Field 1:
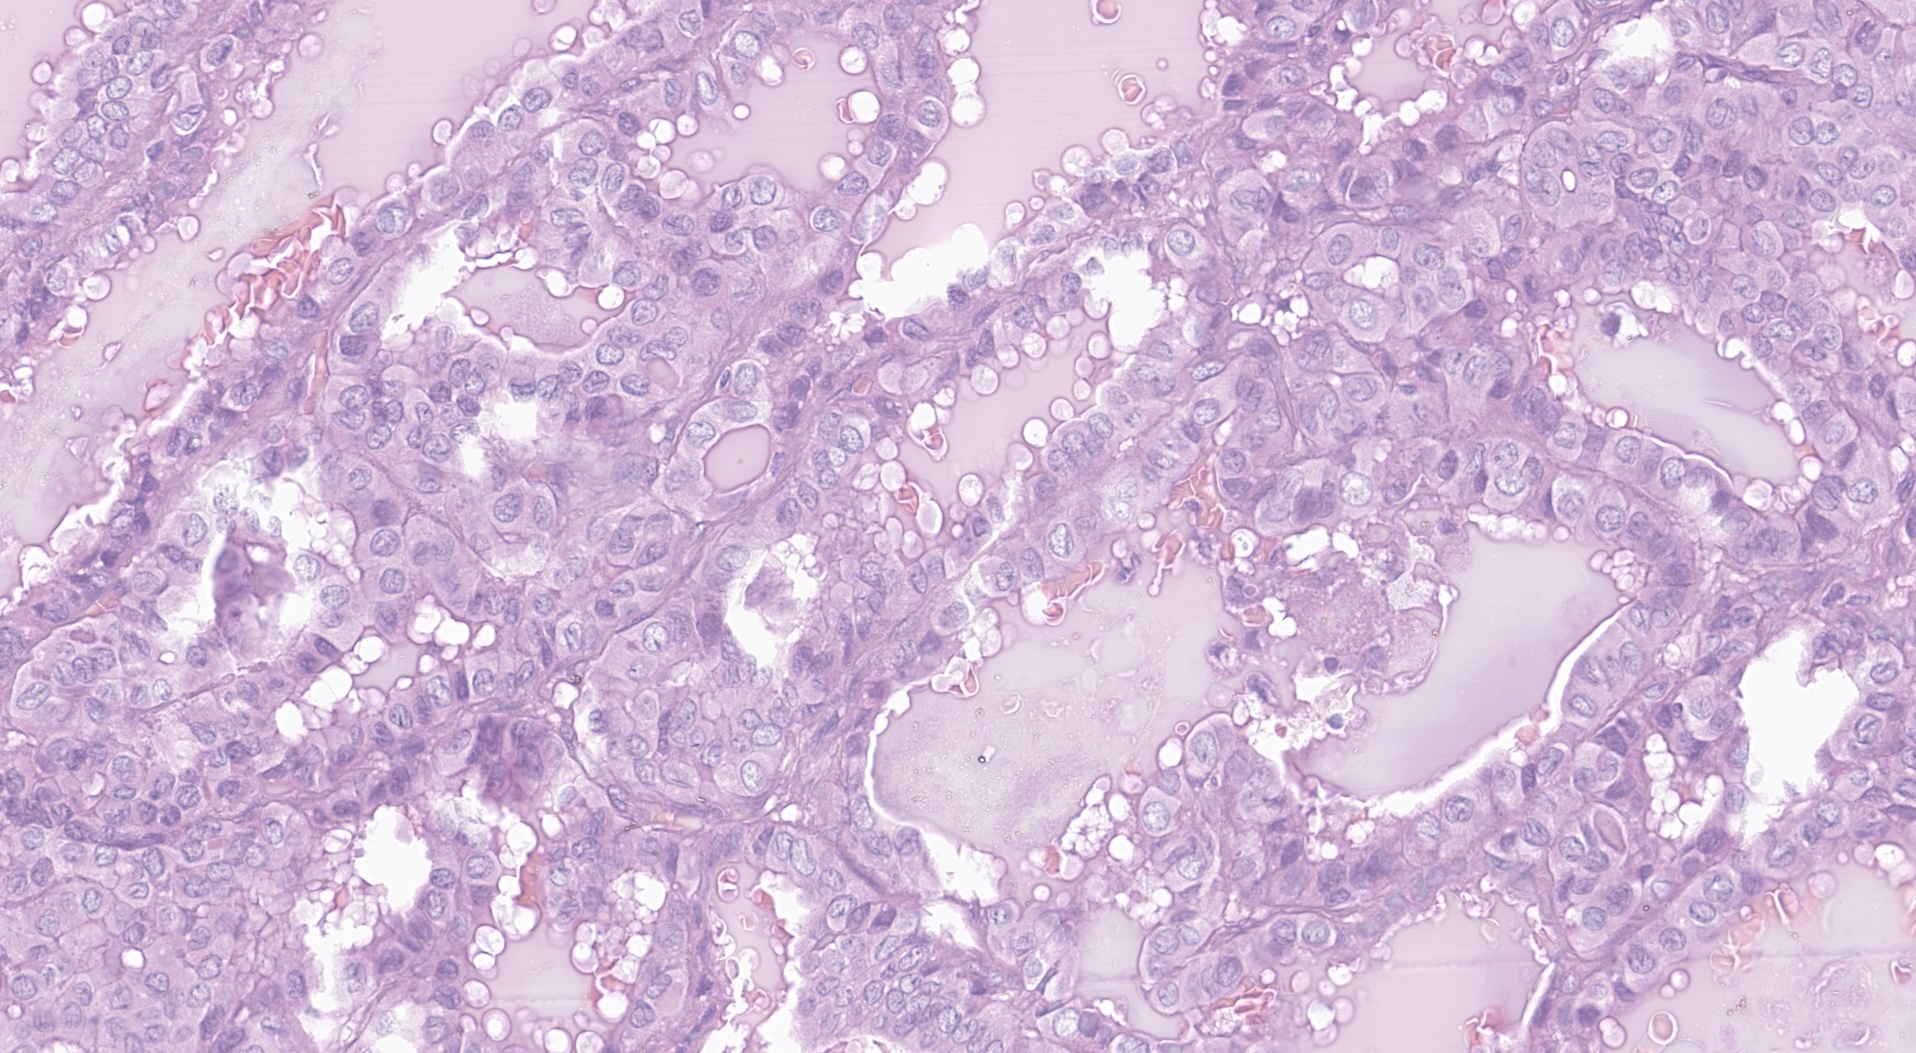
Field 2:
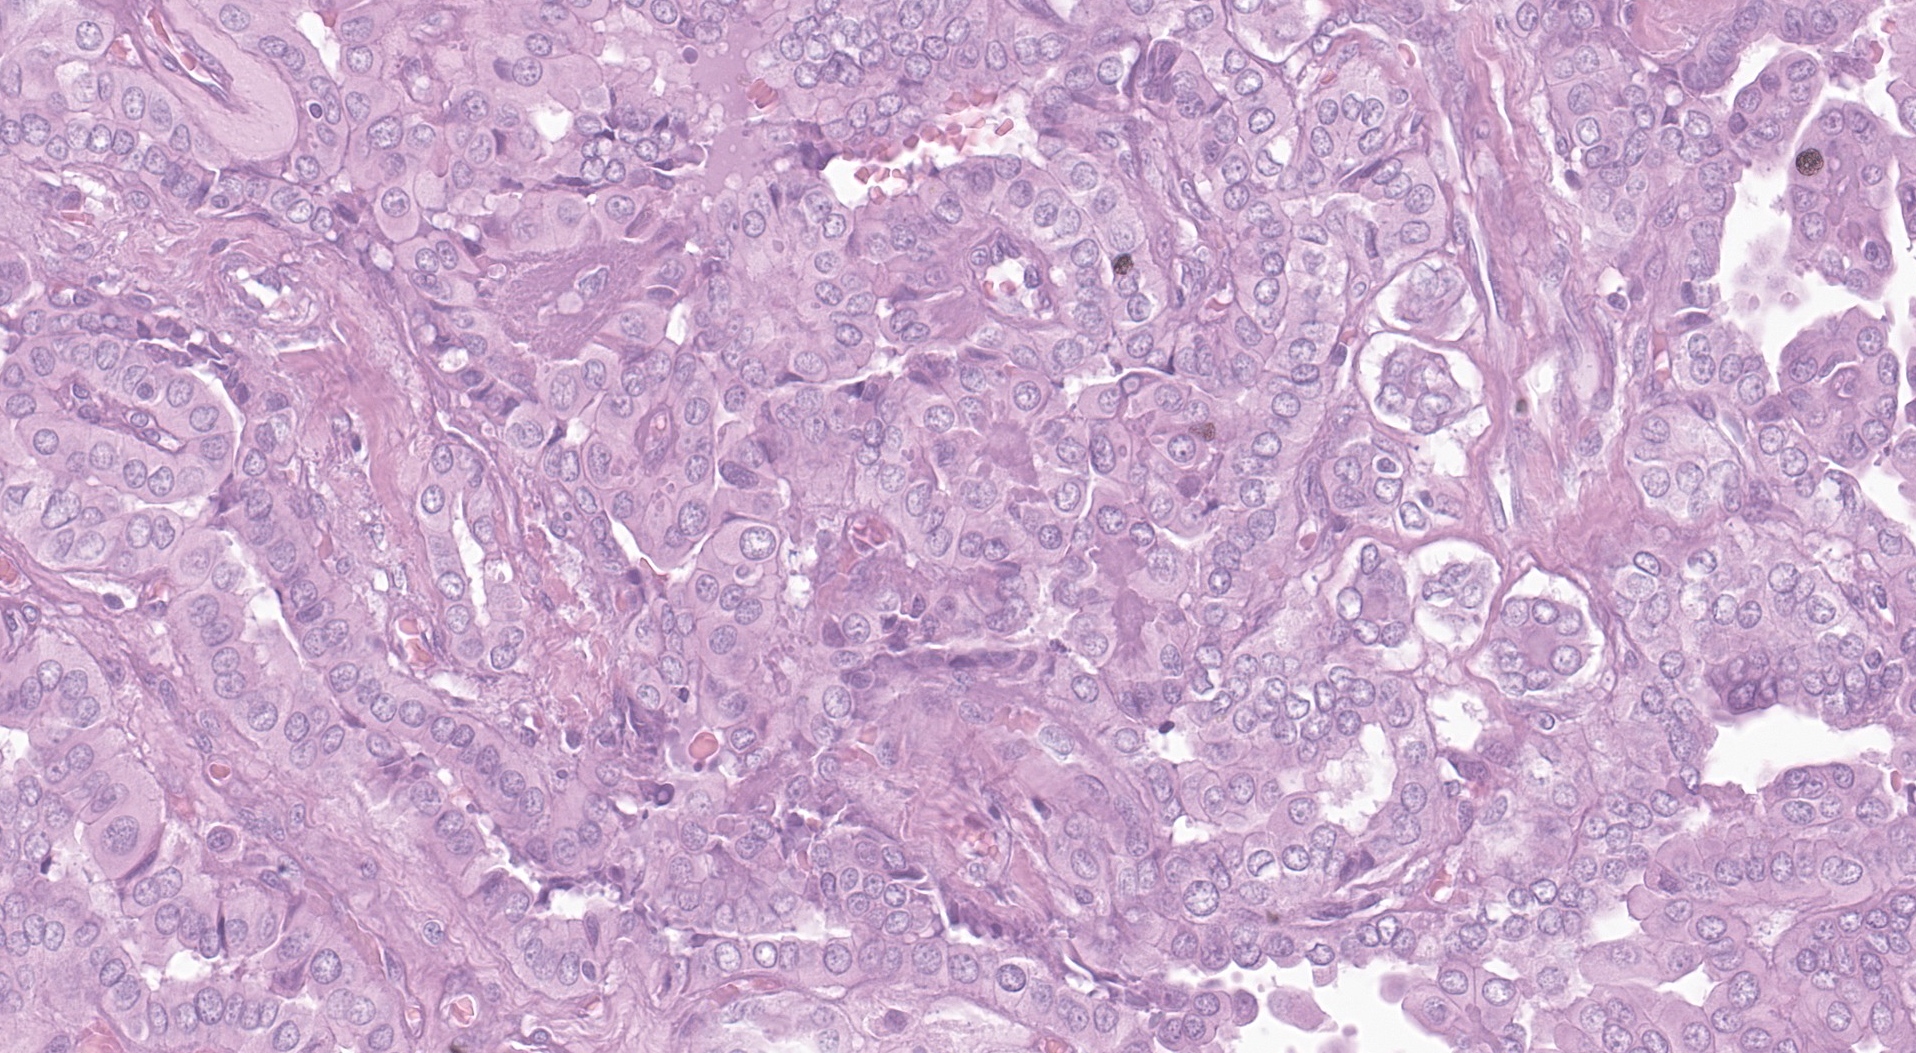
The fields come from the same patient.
Thyroid tissue, hematoxylin and eosin, high power.
Impression: features of papillary thyroid carcinoma.